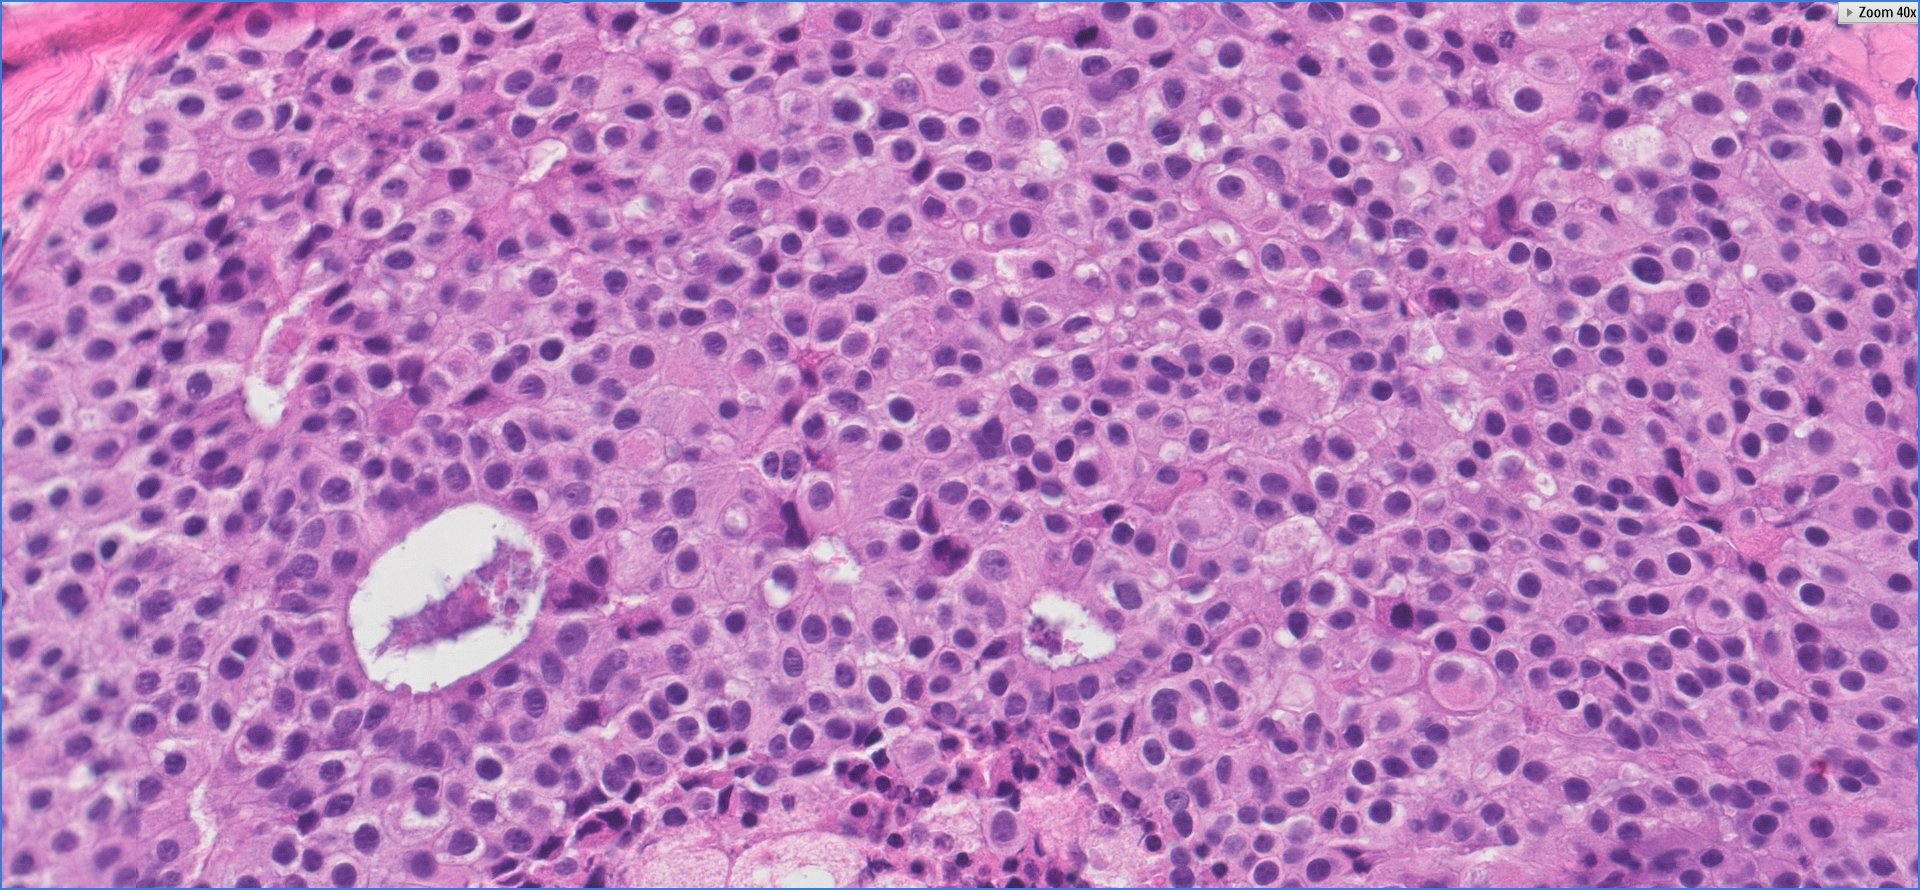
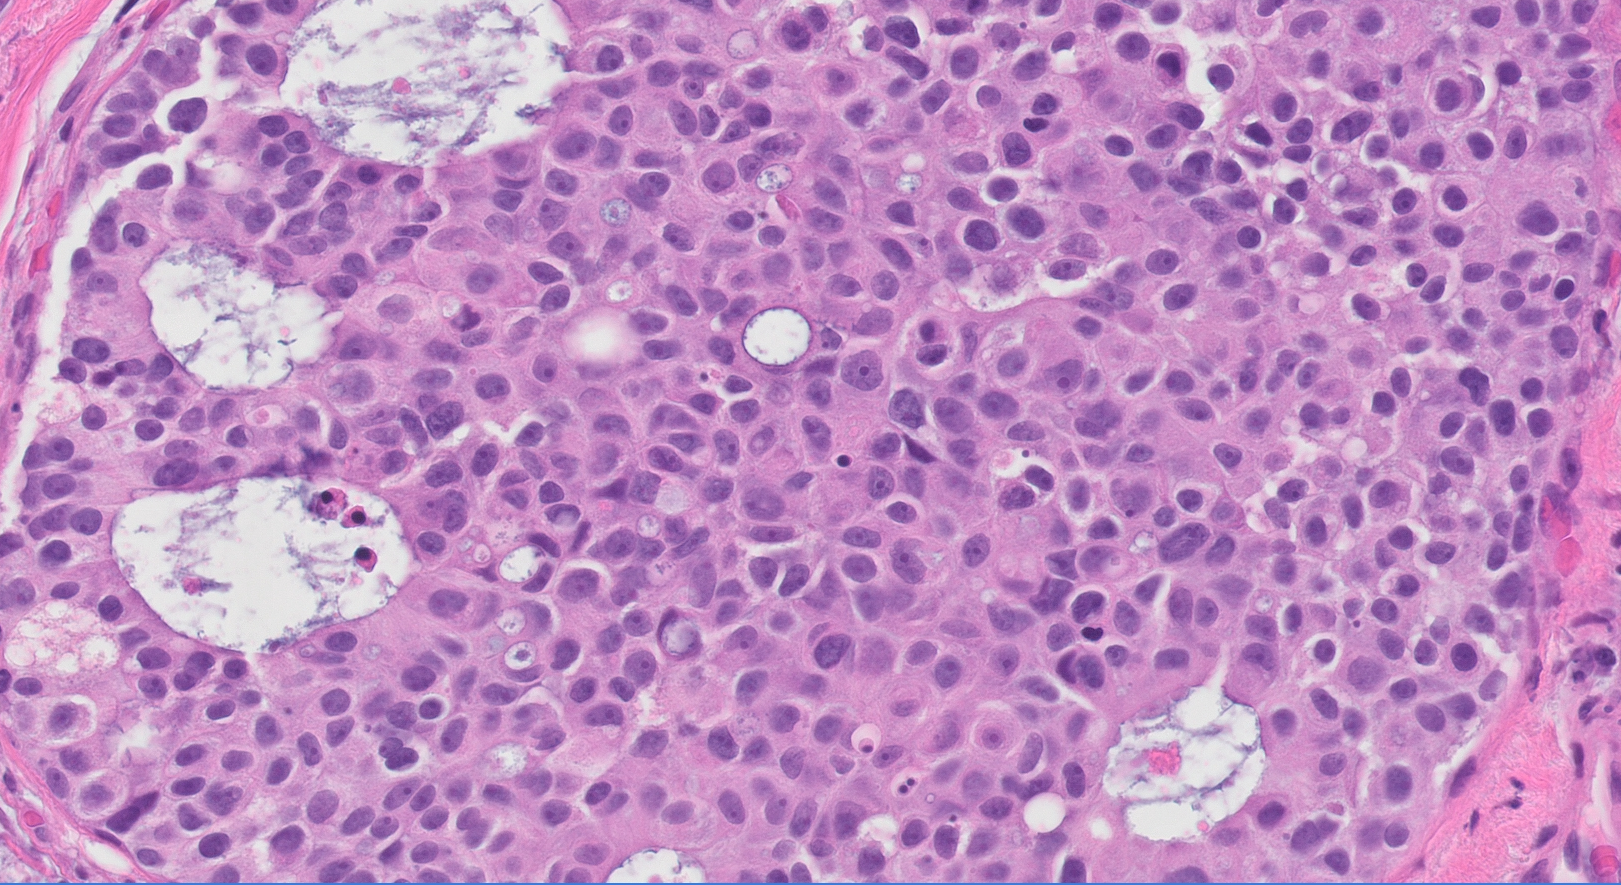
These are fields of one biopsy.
Histology of a breast duct lesion.
Lesion in these ducts: ductal carcinoma in situ, intermediate to high grade.